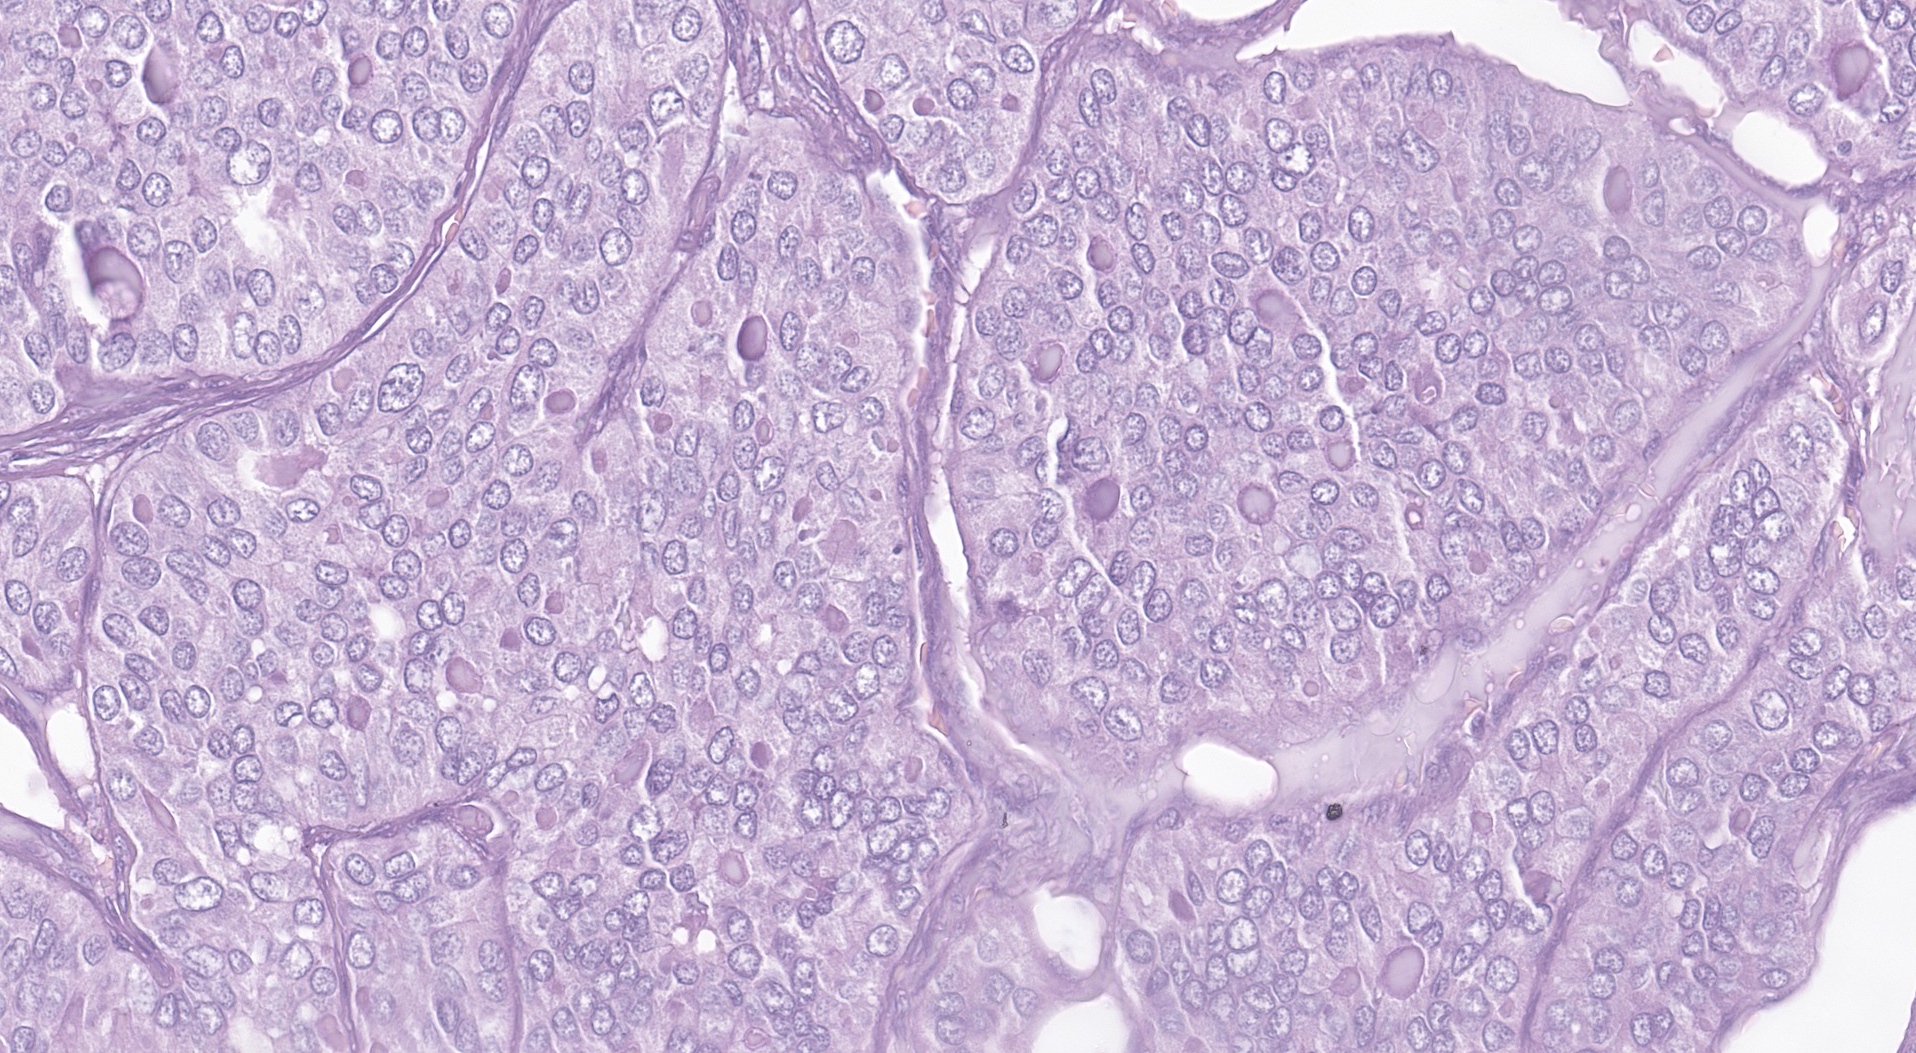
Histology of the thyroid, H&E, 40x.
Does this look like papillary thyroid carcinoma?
Yes. The appearance is that of papillary thyroid carcinoma.